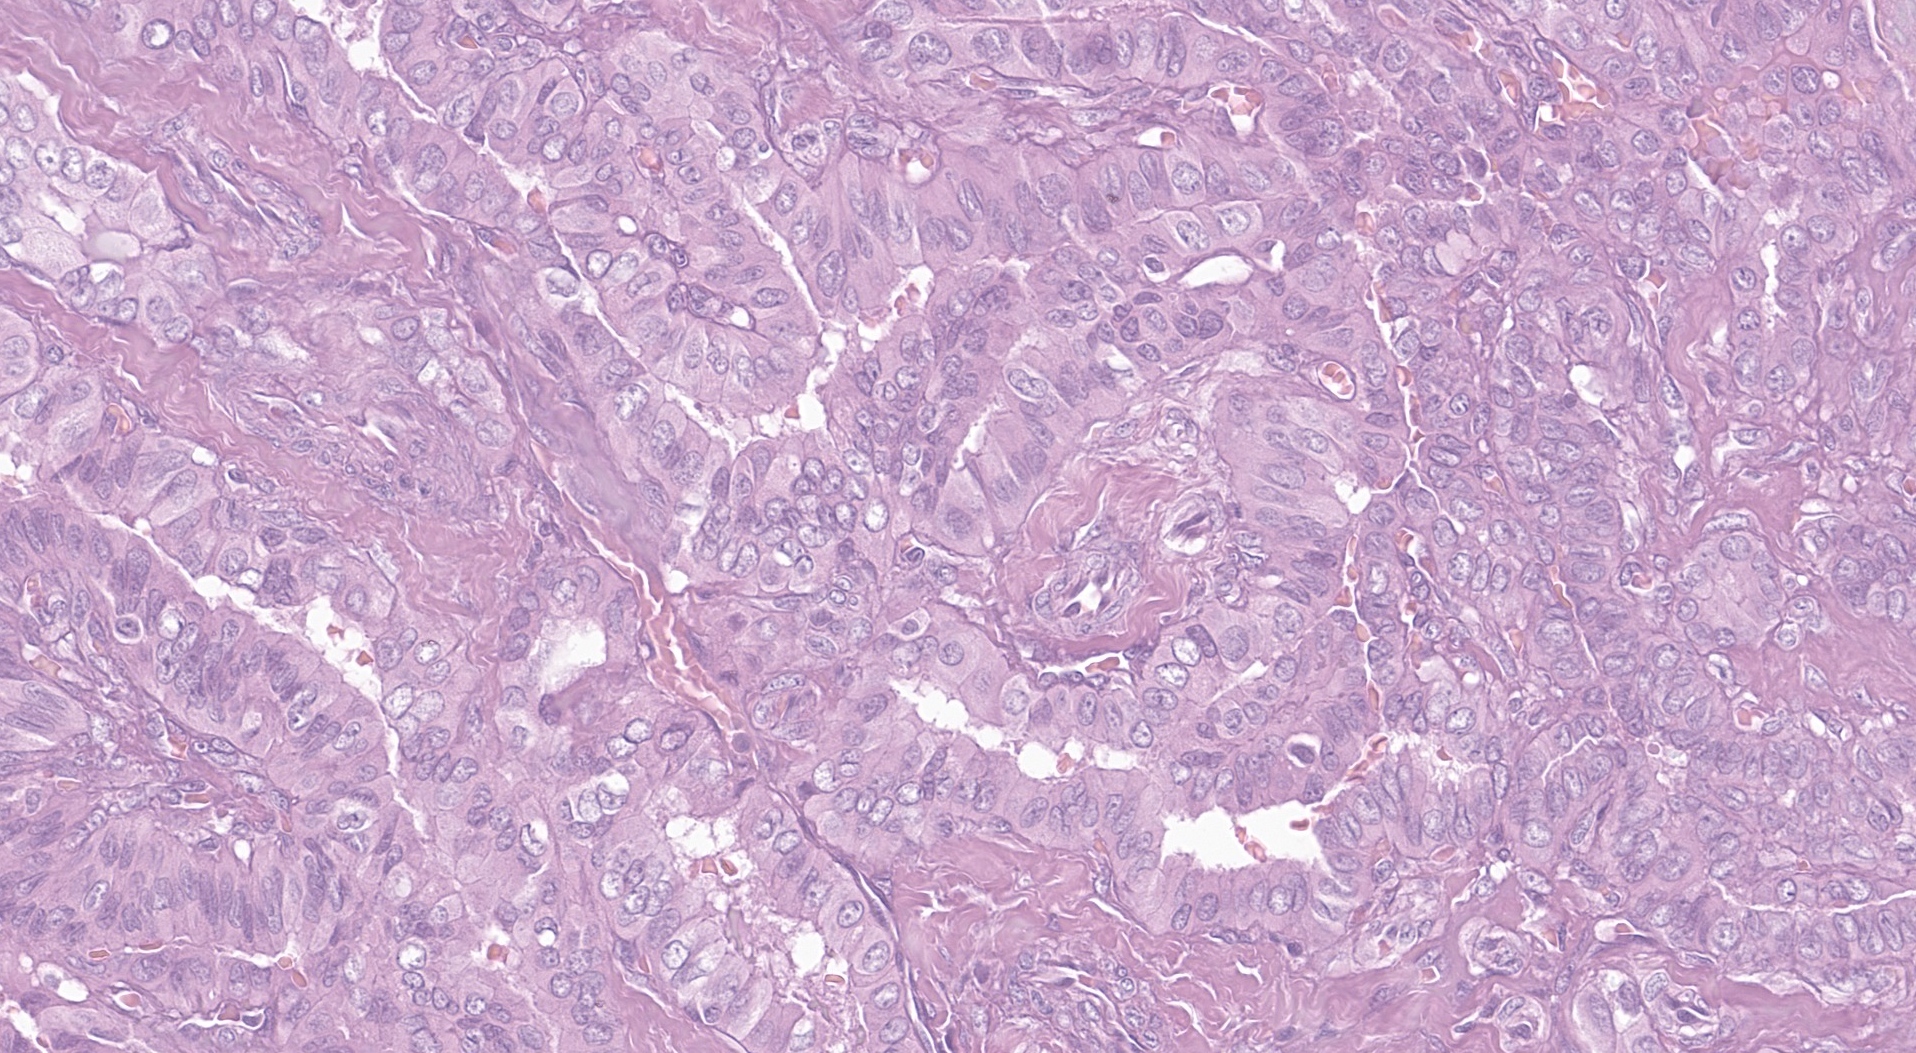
Thyroid tissue, hematoxylin and eosin, high power.
The appearance is that of papillary thyroid carcinoma.